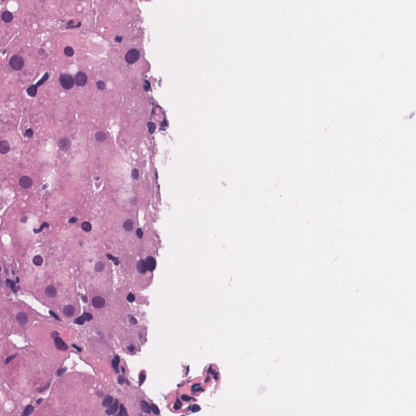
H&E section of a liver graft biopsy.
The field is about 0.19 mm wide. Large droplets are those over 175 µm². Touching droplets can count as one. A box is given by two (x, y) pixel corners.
Steatosis: about 0.7% of the tissue area
Pattern: only small droplets
Droplets: 7 small fat droplets